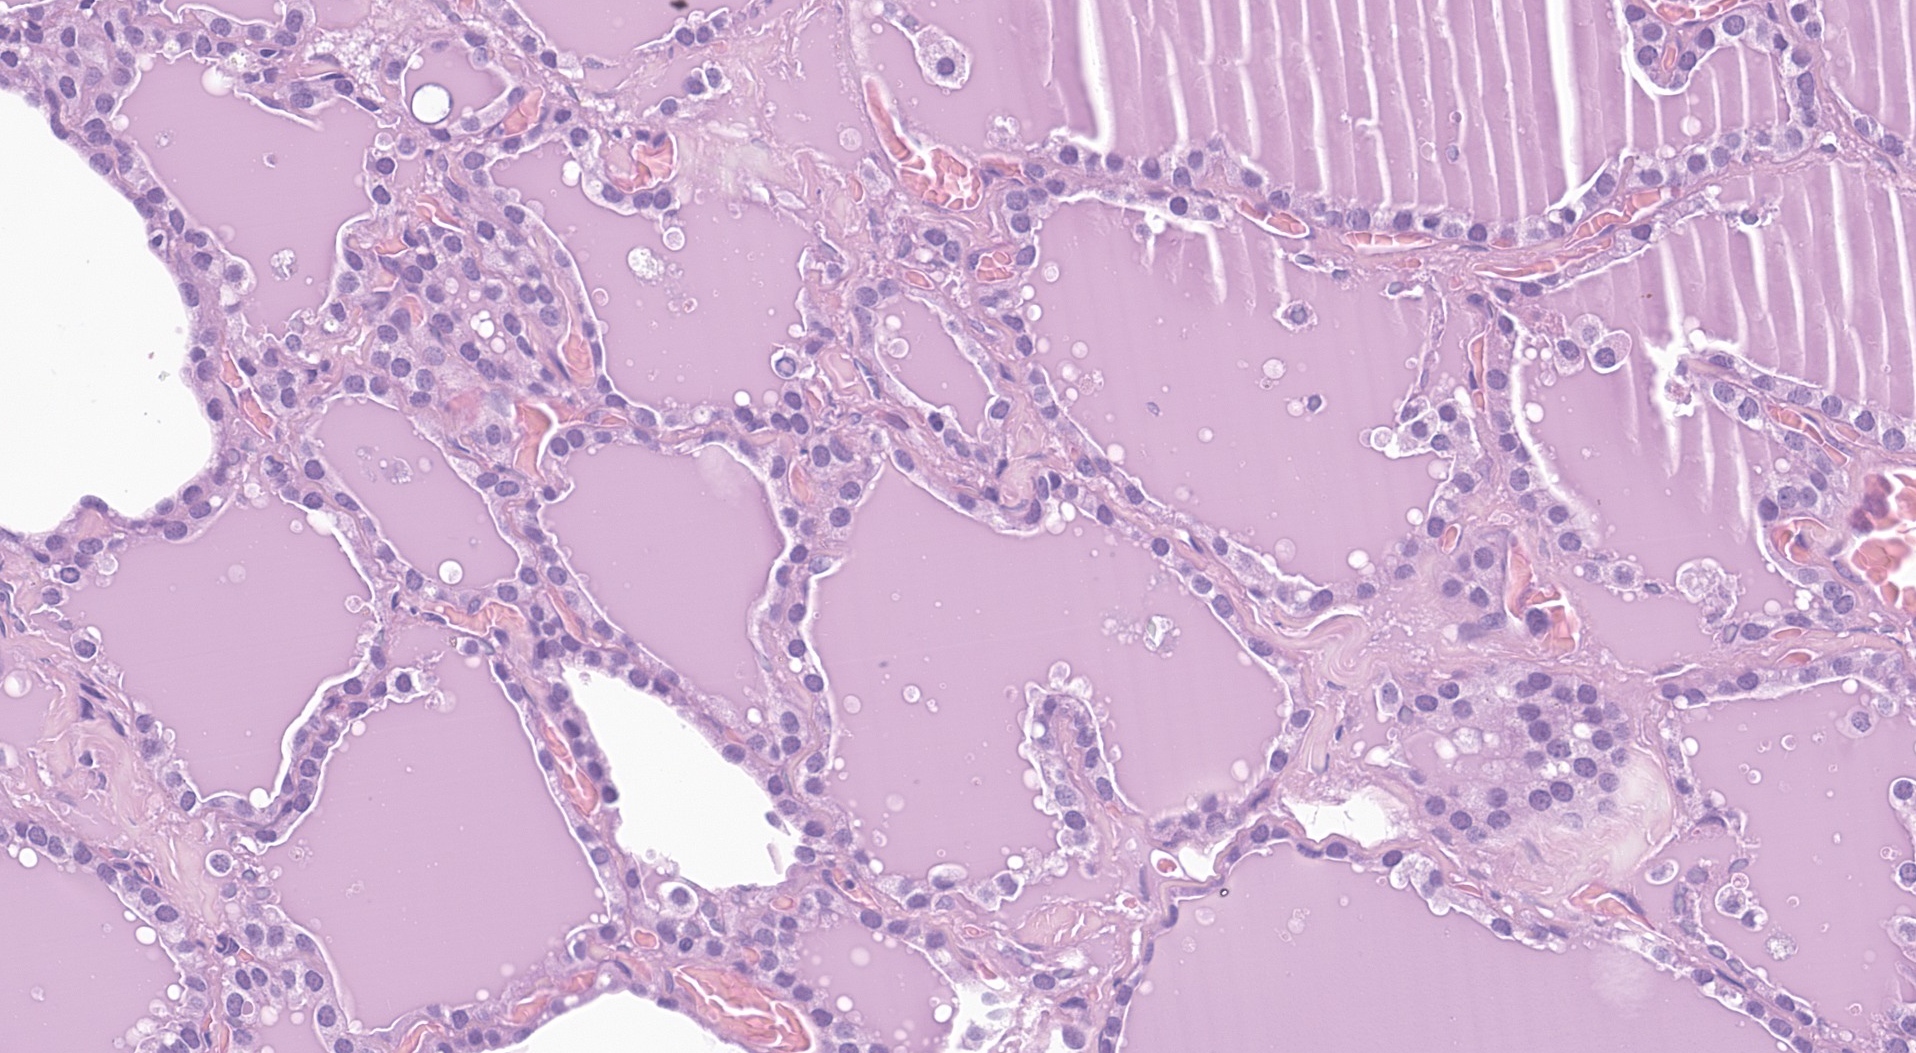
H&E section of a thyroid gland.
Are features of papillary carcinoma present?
No. This thyroid tissue does not look like papillary carcinoma.